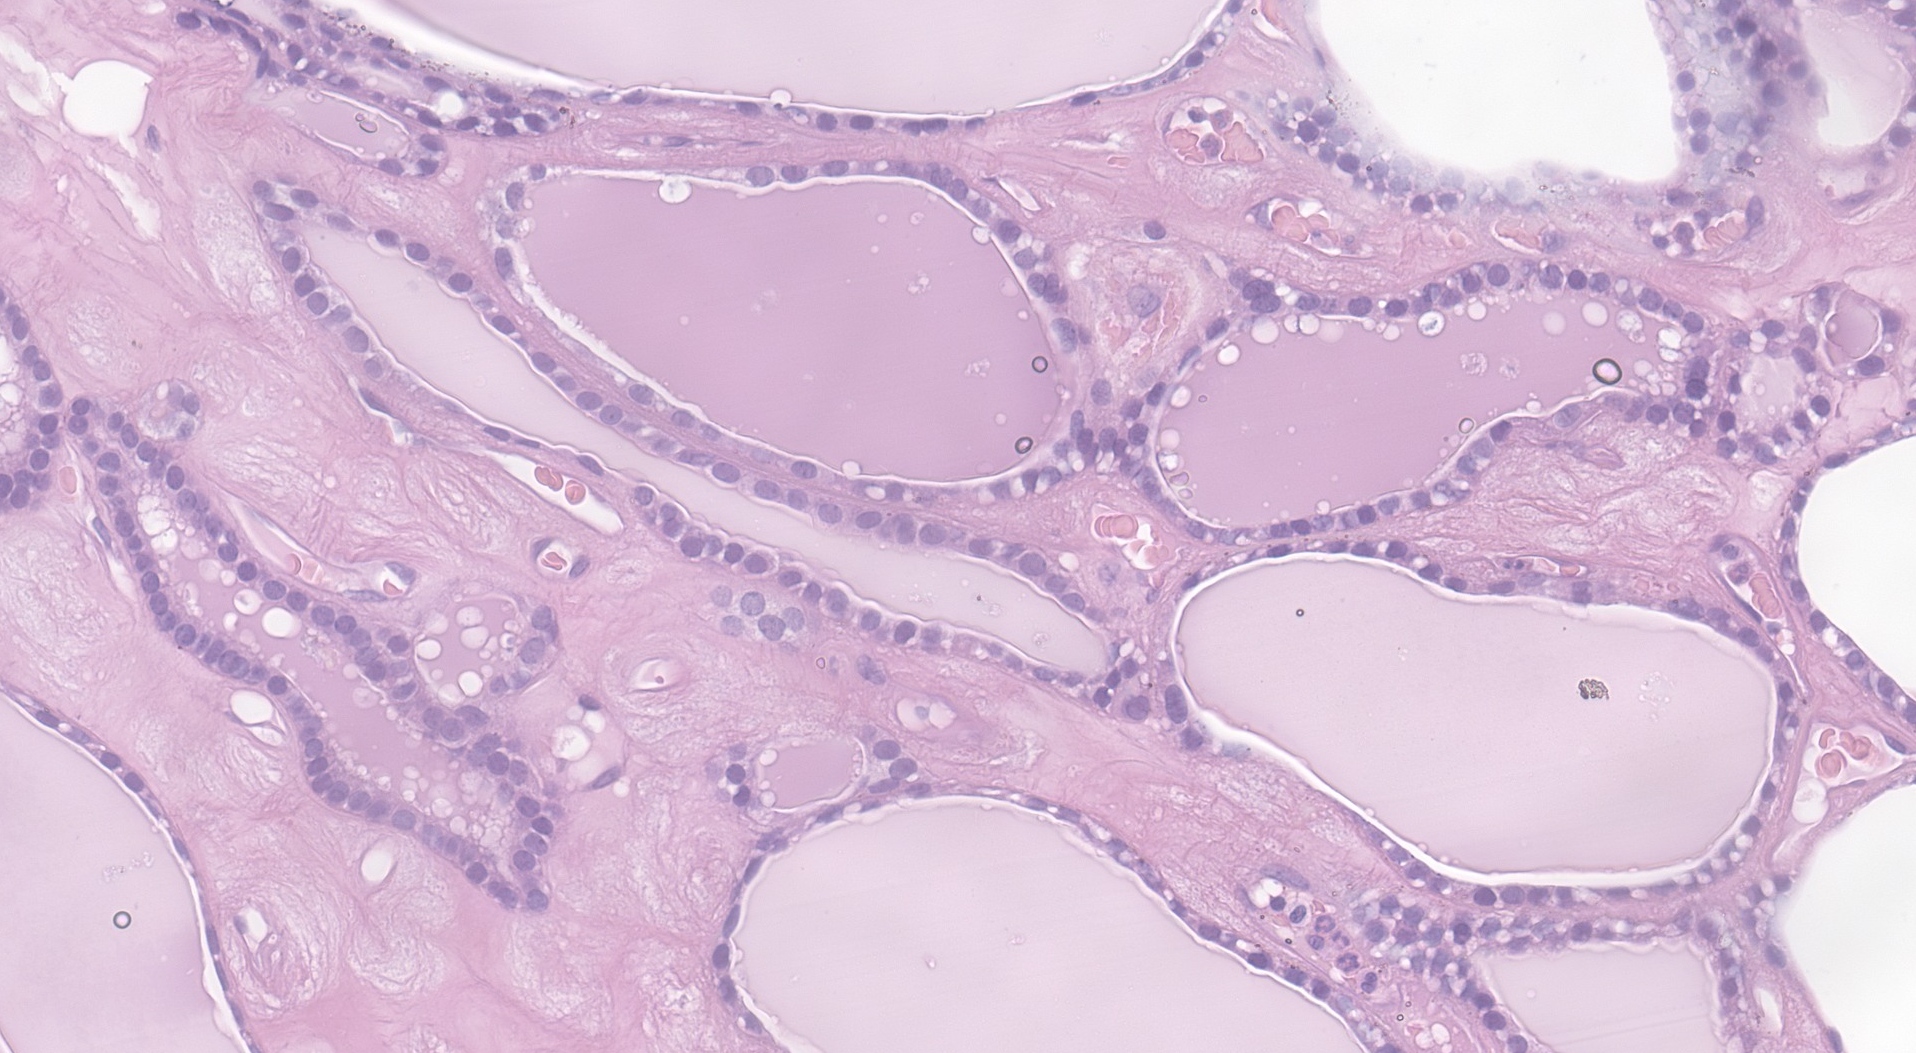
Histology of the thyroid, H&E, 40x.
Features of papillary thyroid carcinoma are not seen.